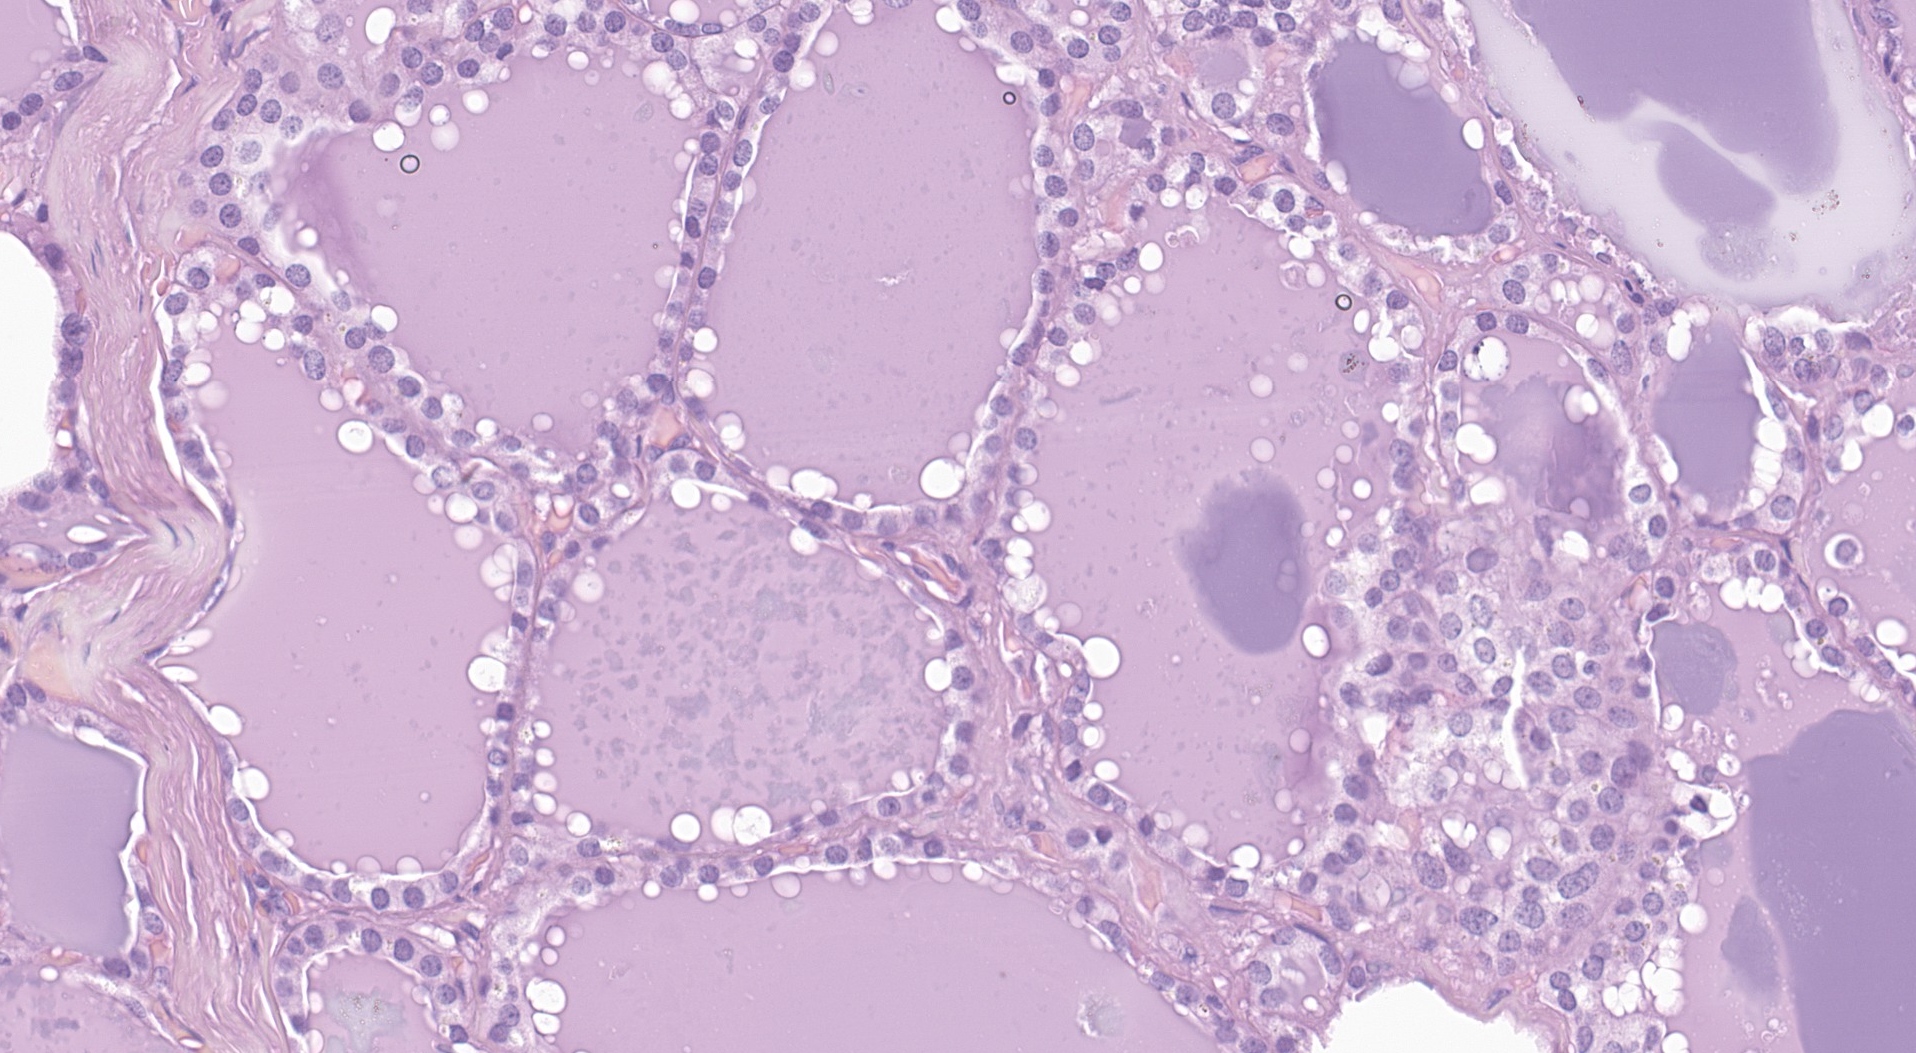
H&E section of a thyroid gland.
Findings: no sign of papillary carcinoma.